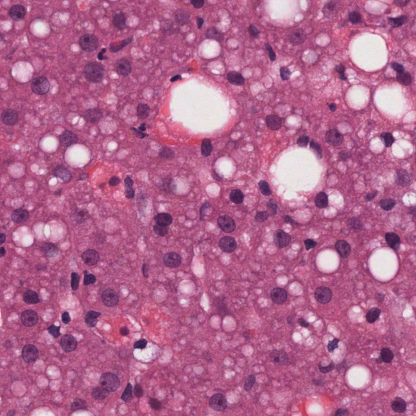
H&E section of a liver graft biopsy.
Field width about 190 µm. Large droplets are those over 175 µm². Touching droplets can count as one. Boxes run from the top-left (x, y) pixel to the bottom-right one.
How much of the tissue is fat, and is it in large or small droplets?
About 10%.
A mix of large and small droplets: 5 large droplets (about 4% of the tissue) and about 65 small droplets.
The large droplets:
(165, 83) to (224, 127)
(265, 0) to (303, 26)
(277, 151) to (321, 189)
(351, 35) to (386, 69)
(374, 80) to (409, 116)